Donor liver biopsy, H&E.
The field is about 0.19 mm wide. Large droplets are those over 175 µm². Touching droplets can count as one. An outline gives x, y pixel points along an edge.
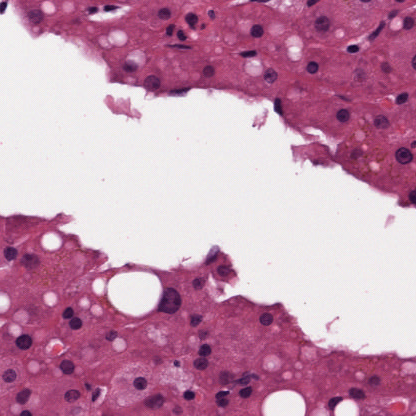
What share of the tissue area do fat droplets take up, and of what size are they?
About 8%.
A mix of large and small droplets: 2 large droplets (about 3% of the tissue) and about 35 small droplets.